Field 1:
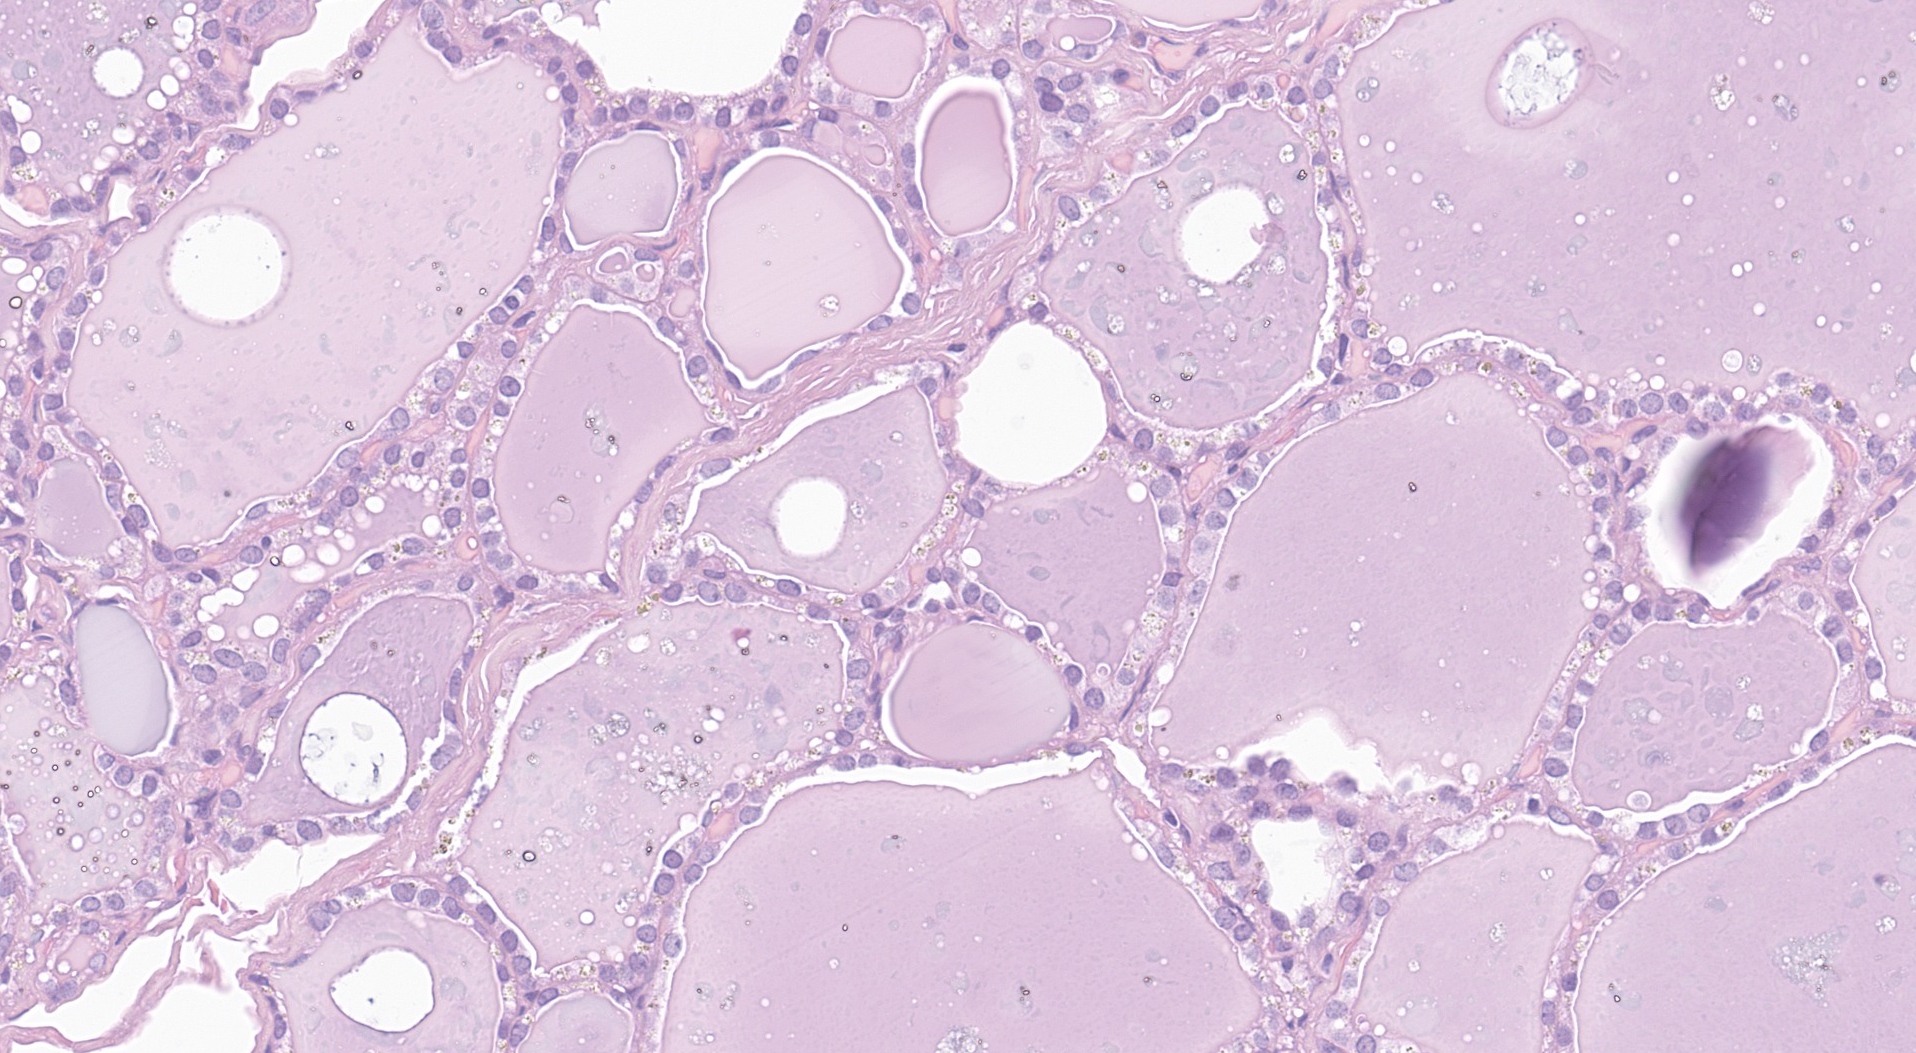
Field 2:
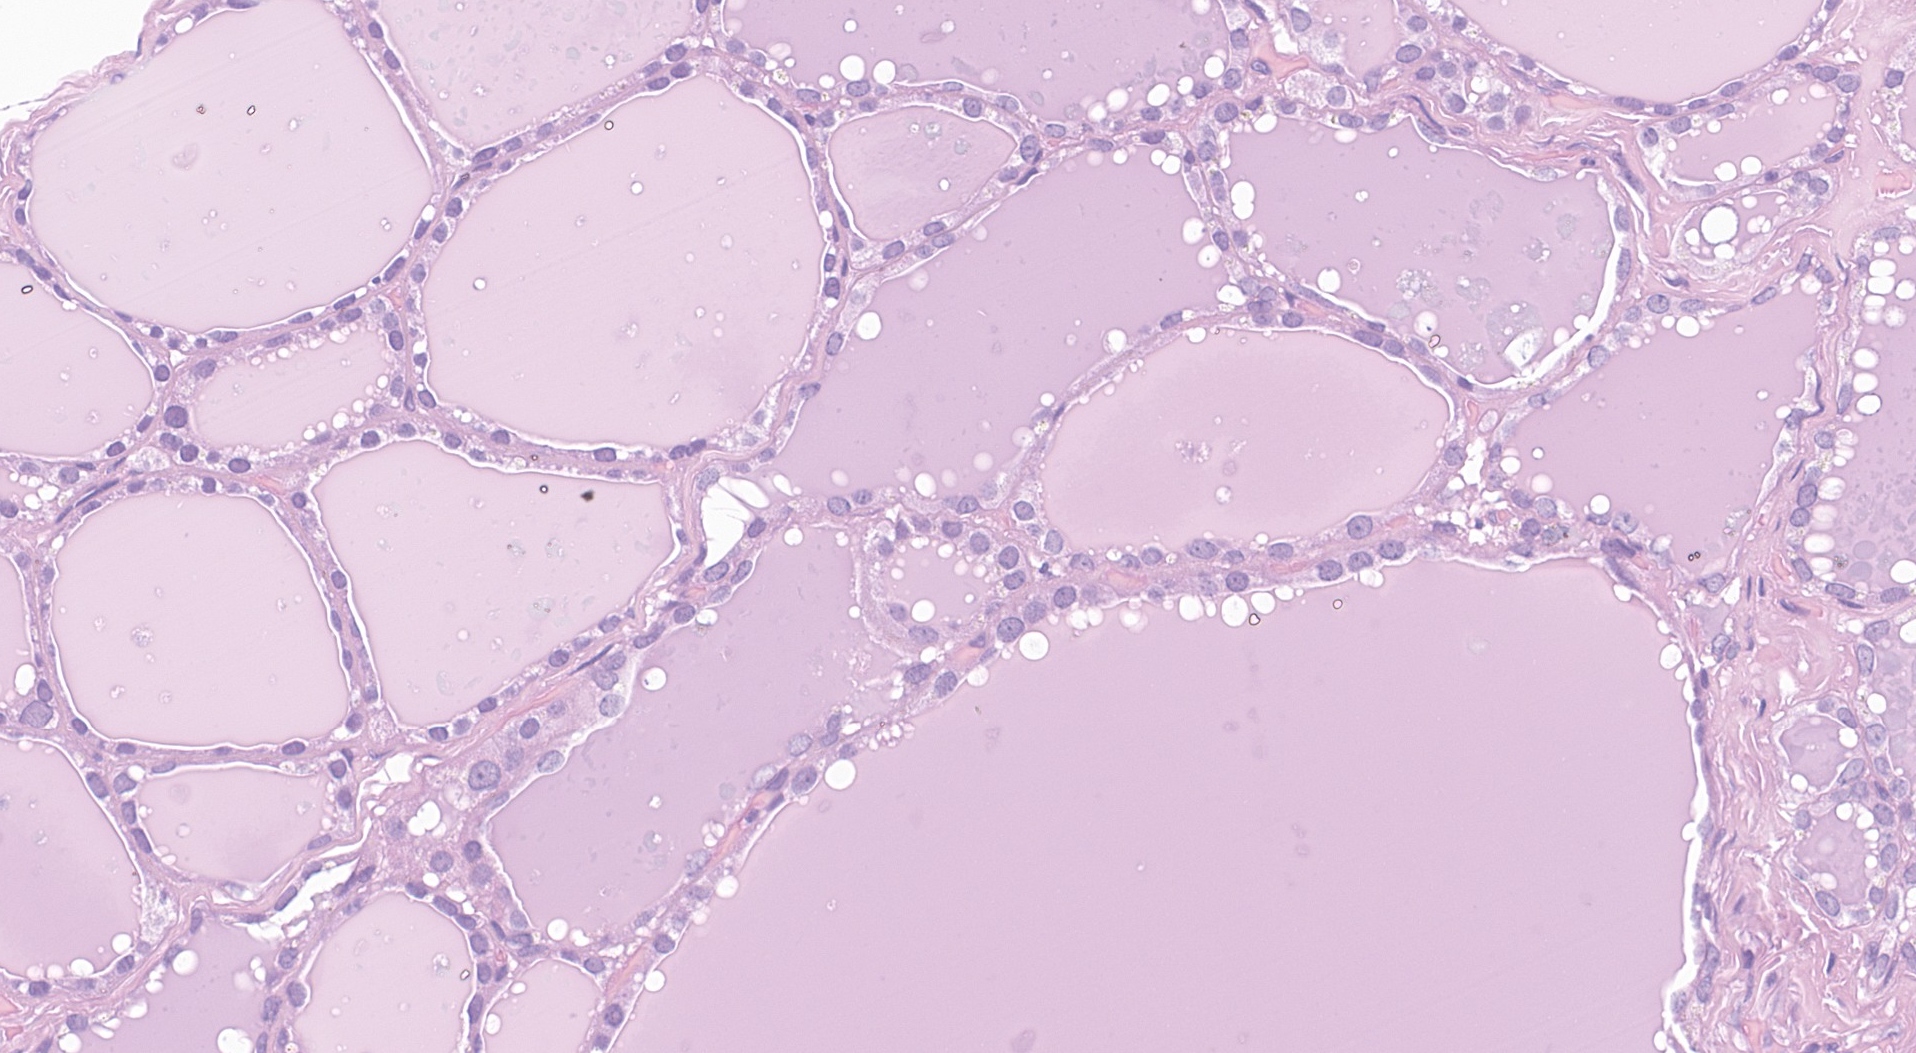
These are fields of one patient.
Thyroid, H&E.
Field 1: no sign of papillary carcinoma.
Field 2: no sign of papillary carcinoma.